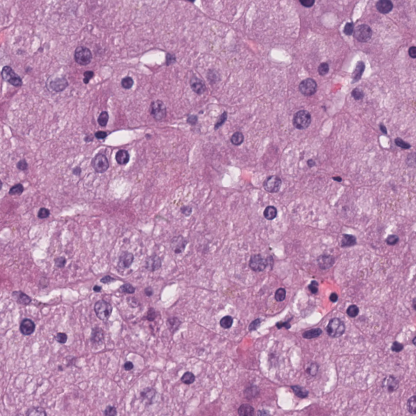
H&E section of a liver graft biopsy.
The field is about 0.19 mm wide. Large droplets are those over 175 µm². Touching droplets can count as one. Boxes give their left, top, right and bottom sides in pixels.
Fat droplets take up under 0.5% of the tissue in this field, a single small droplet.